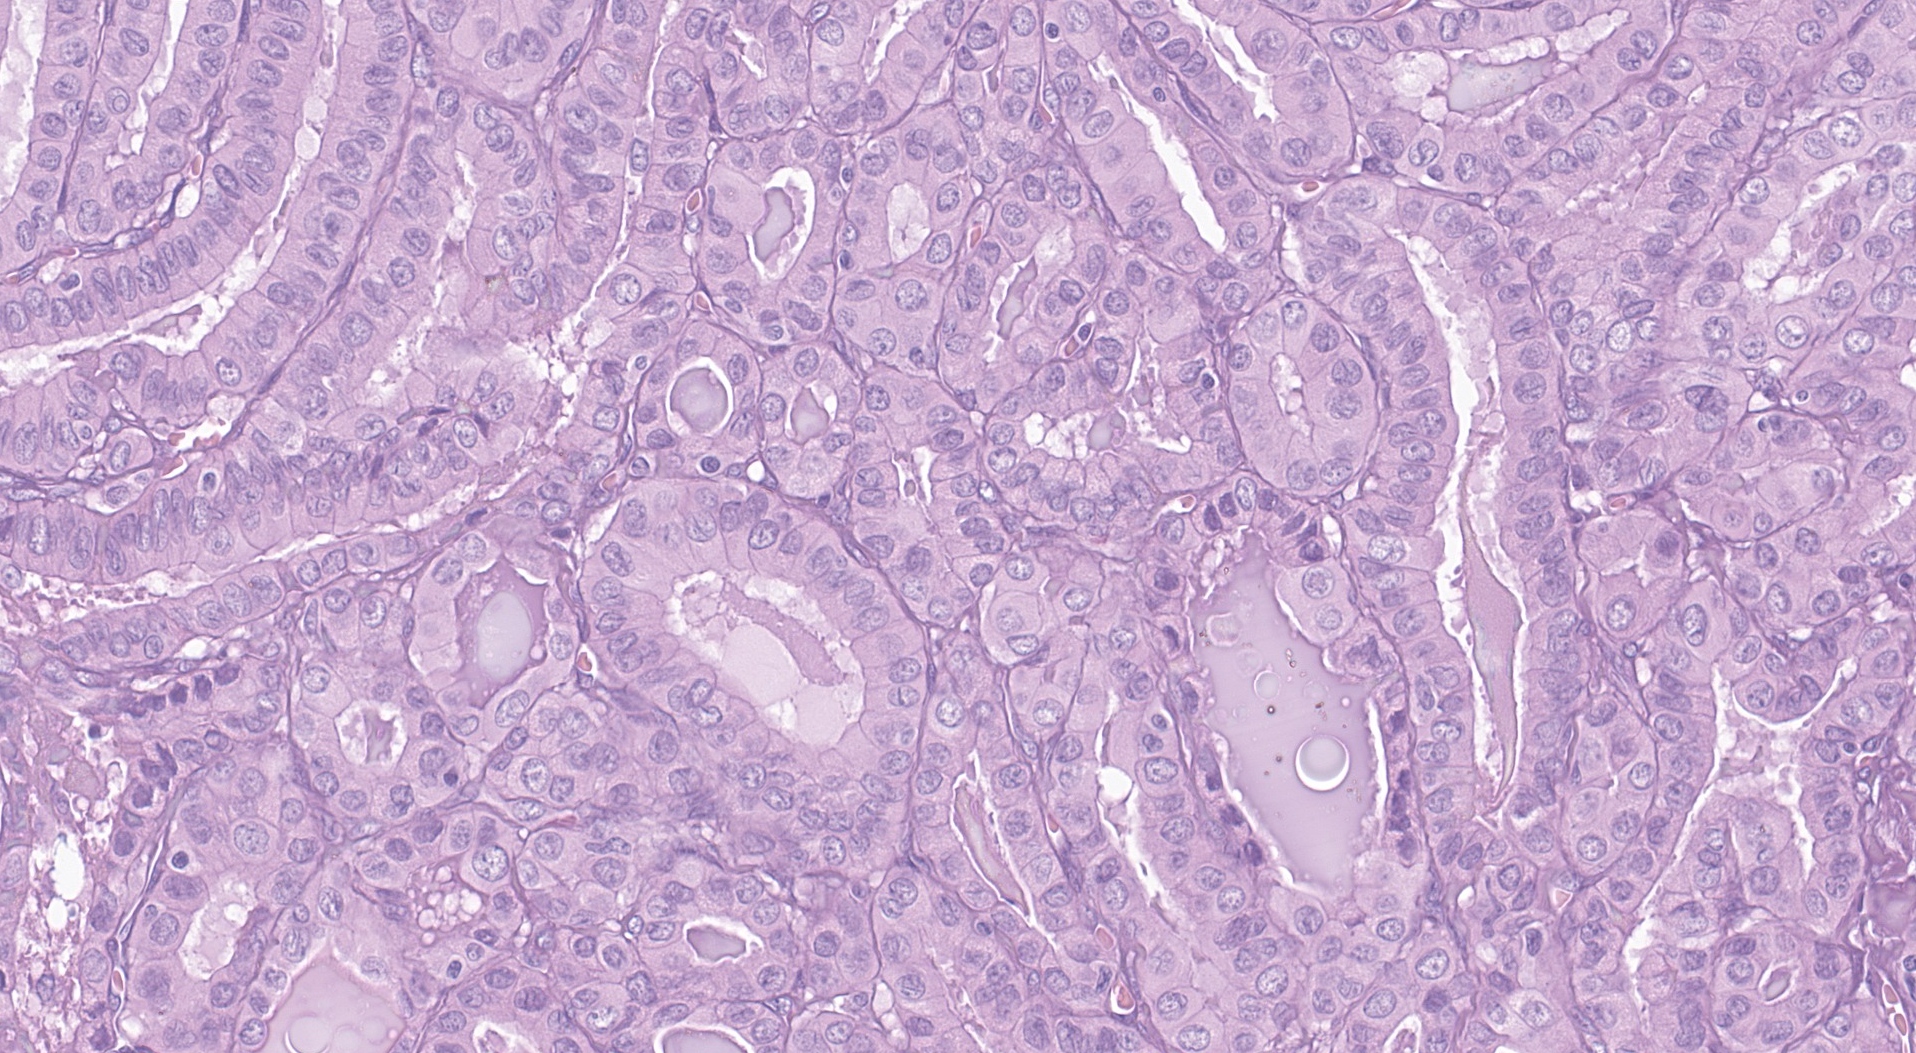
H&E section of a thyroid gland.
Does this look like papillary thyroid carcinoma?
Yes. The tissue shows features of papillary thyroid carcinoma.